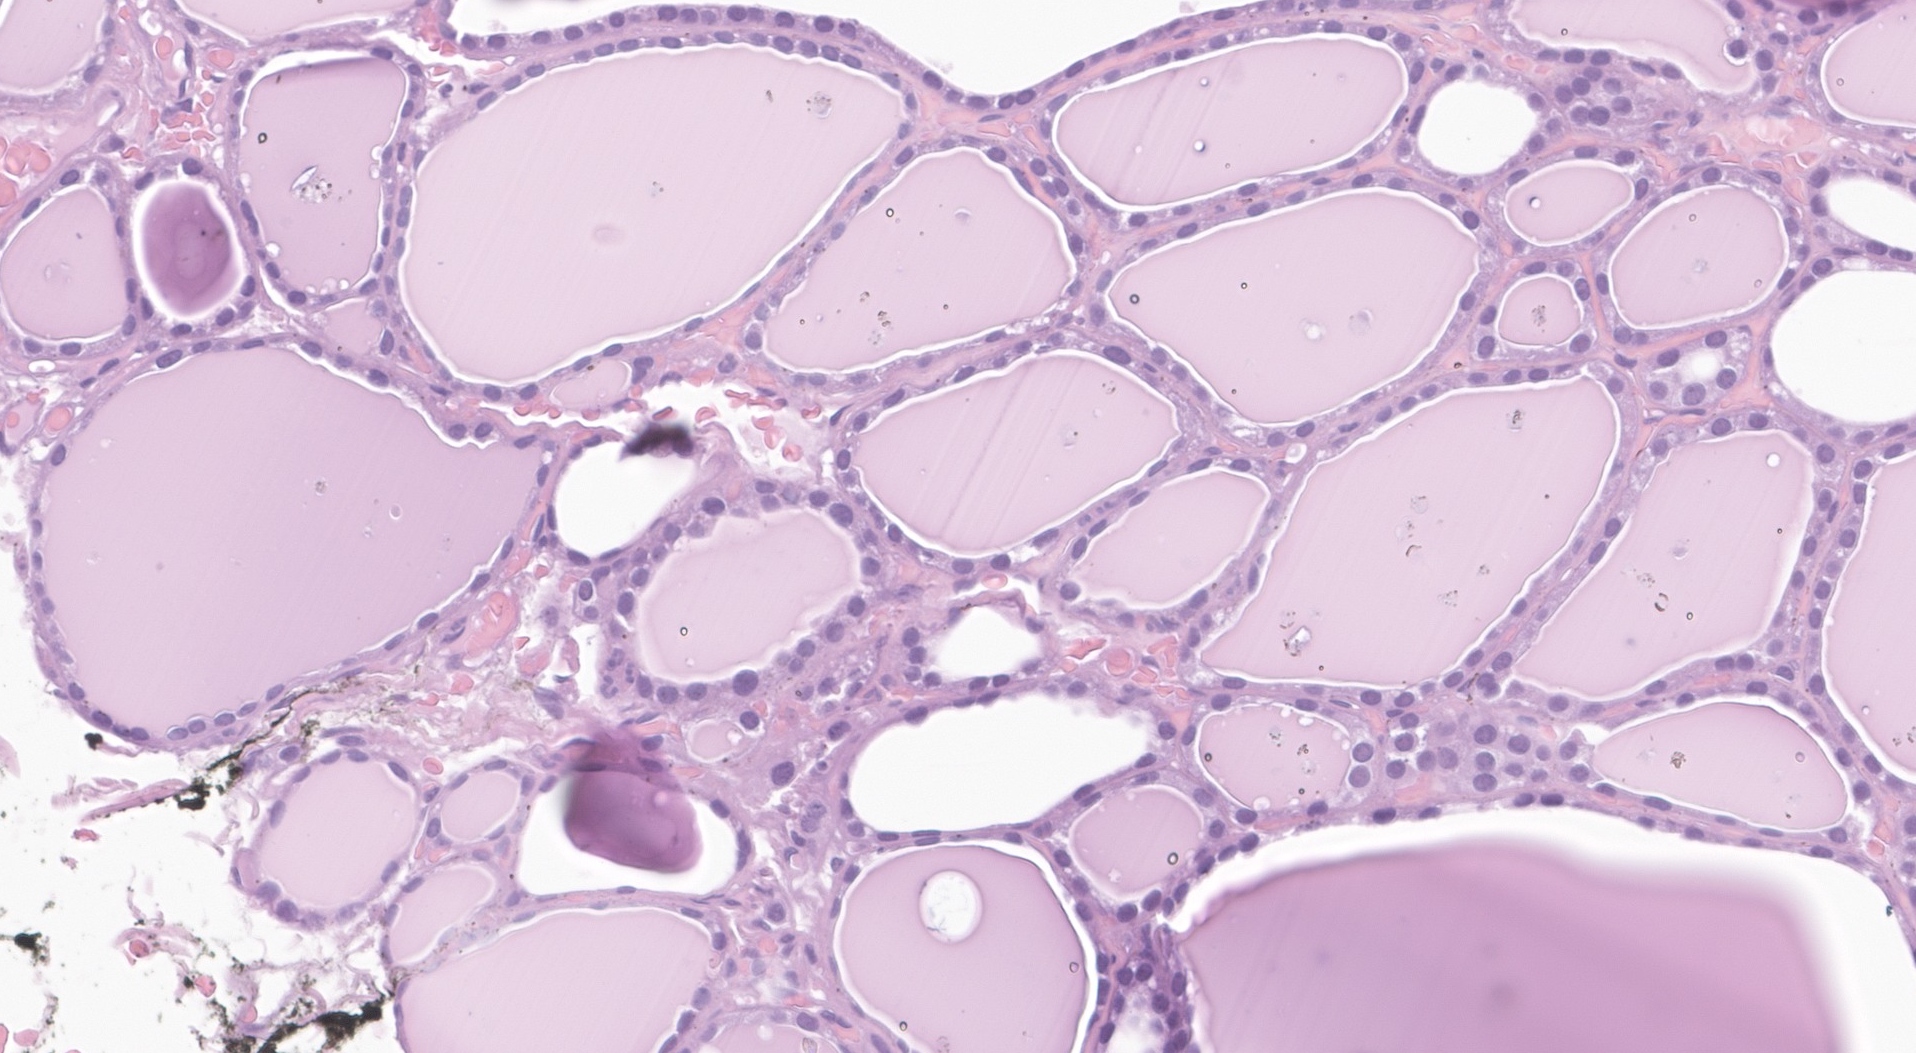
Thyroid tissue, hematoxylin and eosin, high power.
Microscopy: no features of papillary thyroid carcinoma.